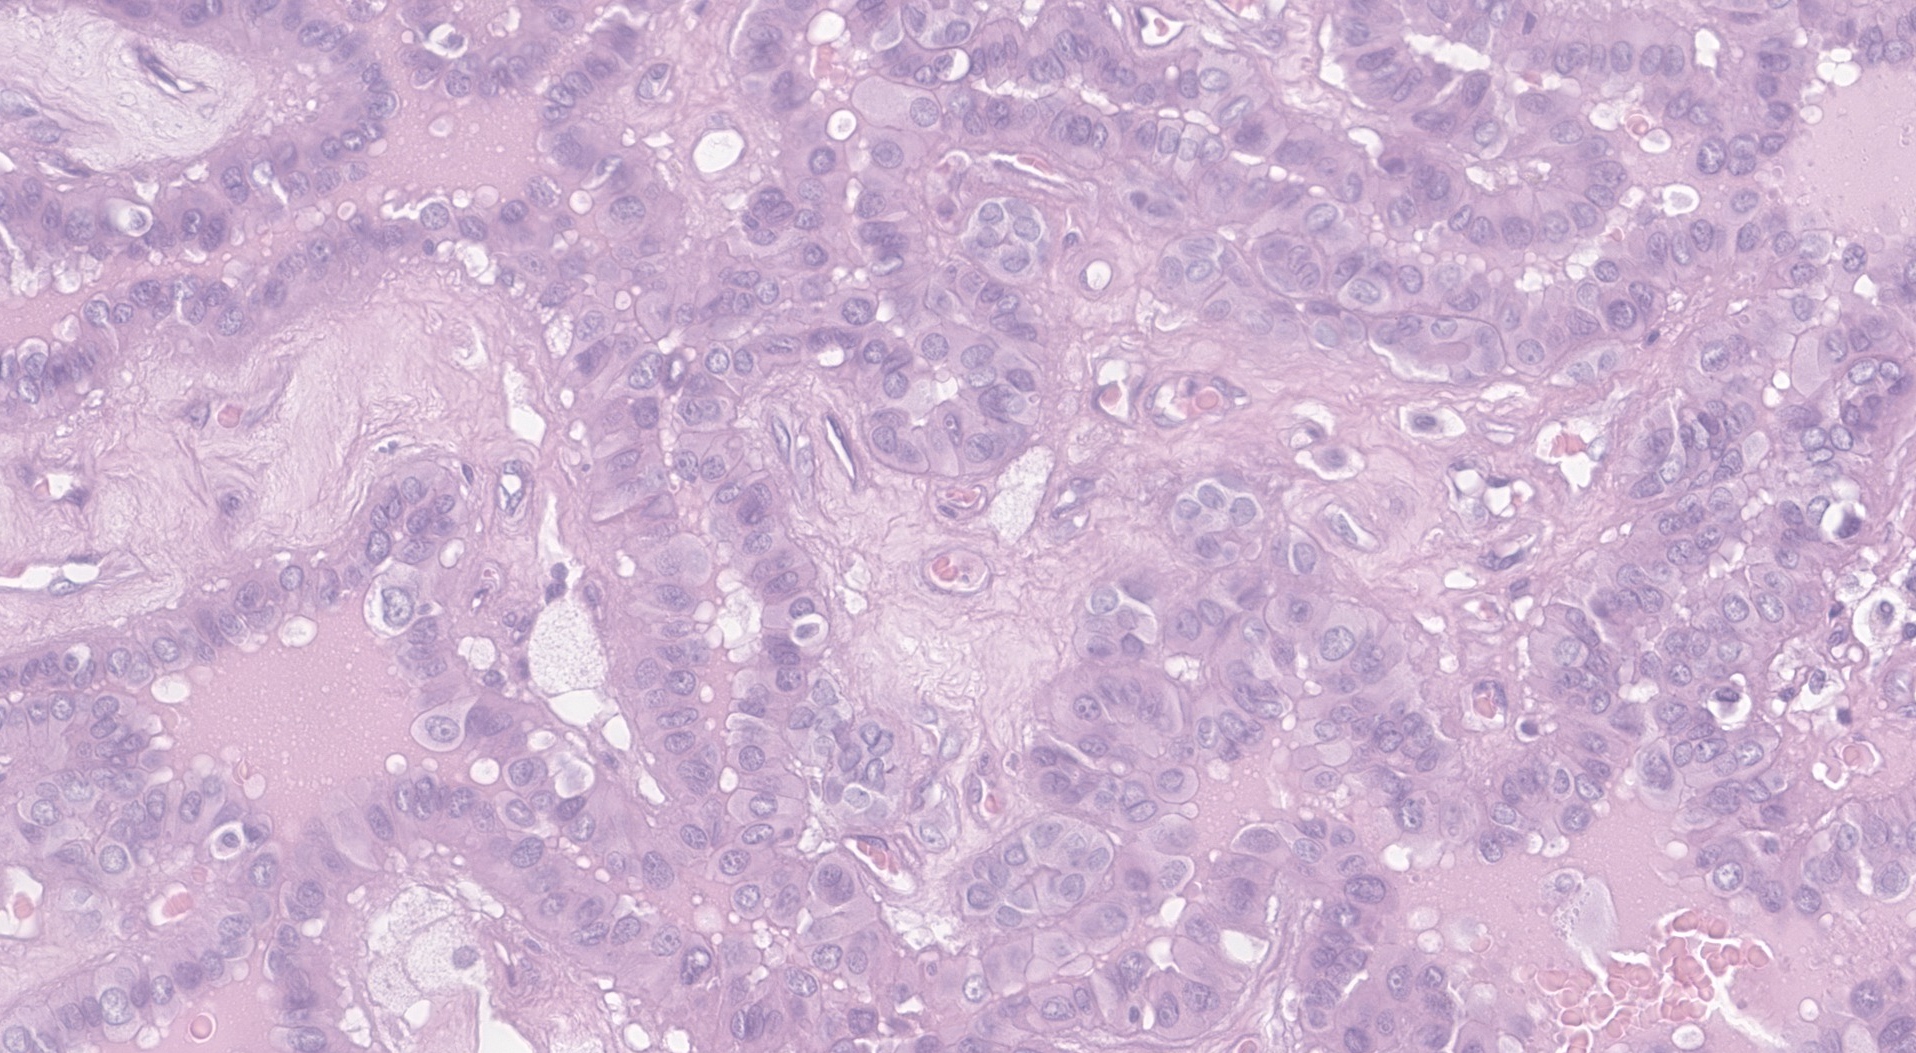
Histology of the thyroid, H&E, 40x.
Findings: consistent with papillary carcinoma.